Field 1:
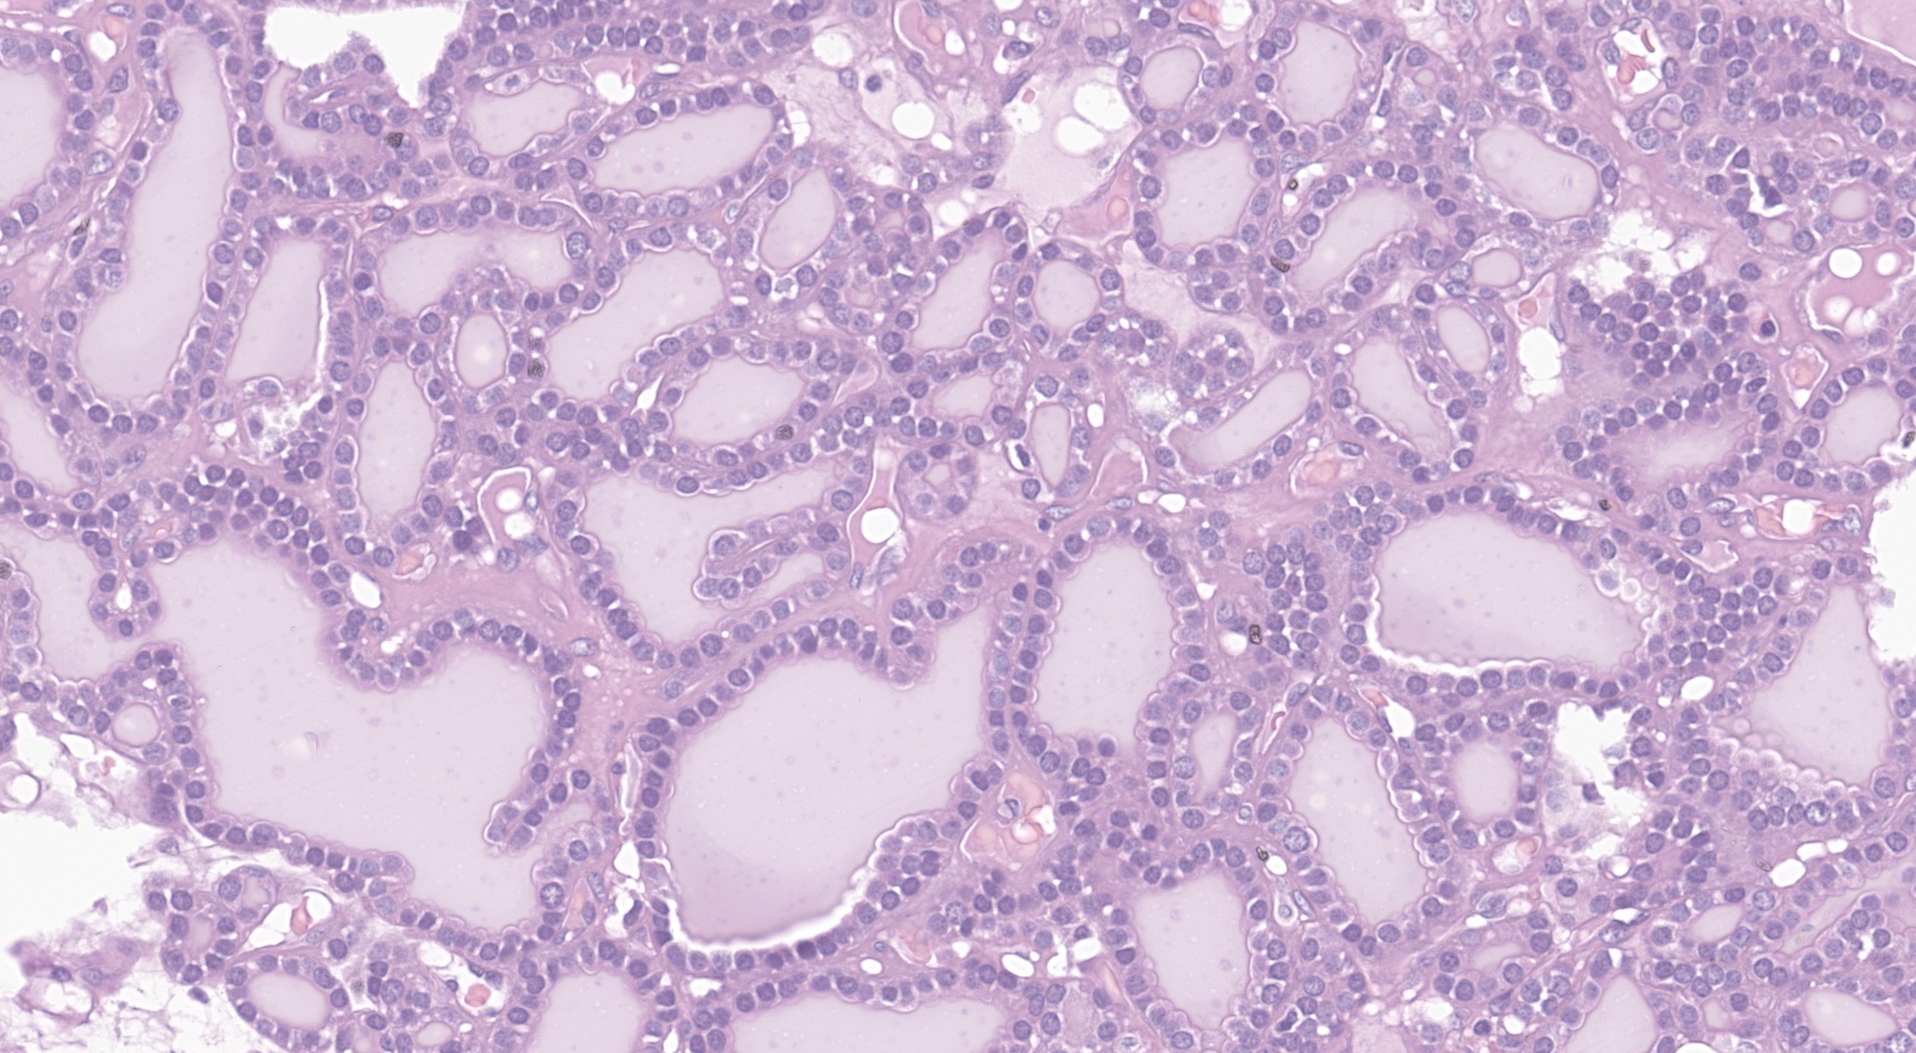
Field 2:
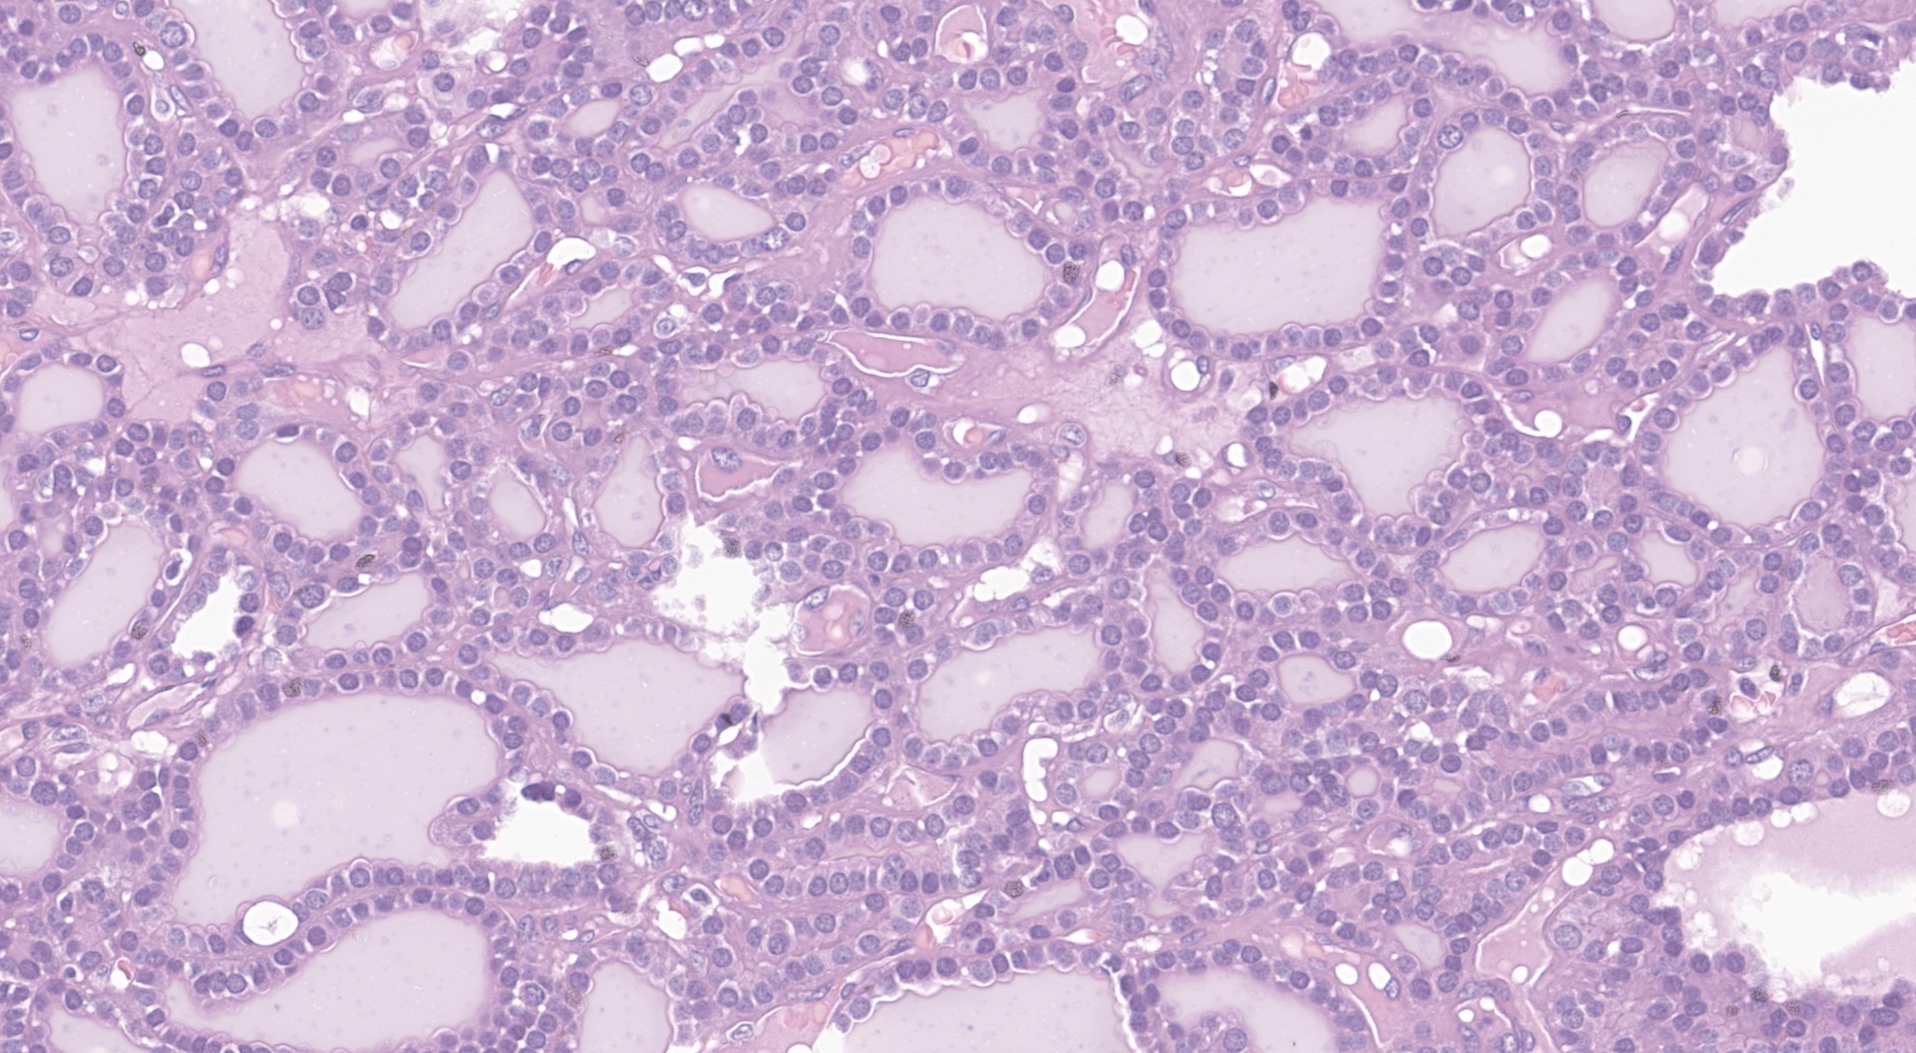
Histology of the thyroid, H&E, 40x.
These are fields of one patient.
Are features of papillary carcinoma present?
No. There are no features of papillary thyroid carcinoma.